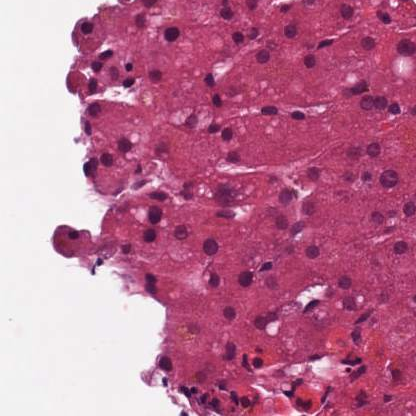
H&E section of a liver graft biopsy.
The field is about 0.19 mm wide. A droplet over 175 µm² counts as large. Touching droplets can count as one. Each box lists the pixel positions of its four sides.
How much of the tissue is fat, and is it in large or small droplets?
About 0.7%.
Only small droplets, about 15 in all.